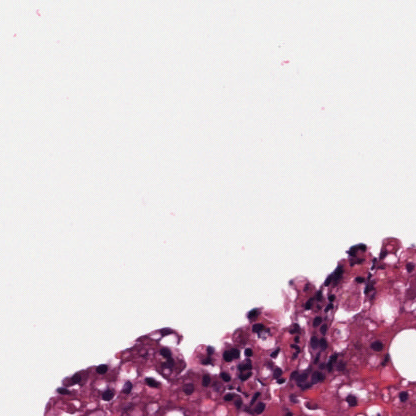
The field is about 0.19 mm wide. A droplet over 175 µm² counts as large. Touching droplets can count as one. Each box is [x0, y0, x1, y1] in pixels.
Donor liver biopsy, H&E.
Steatosis: about 3% of the tissue area
Pattern: mostly large droplets by area
Droplets: 1 large droplet (about 2.5% of the tissue) and 4 small droplets